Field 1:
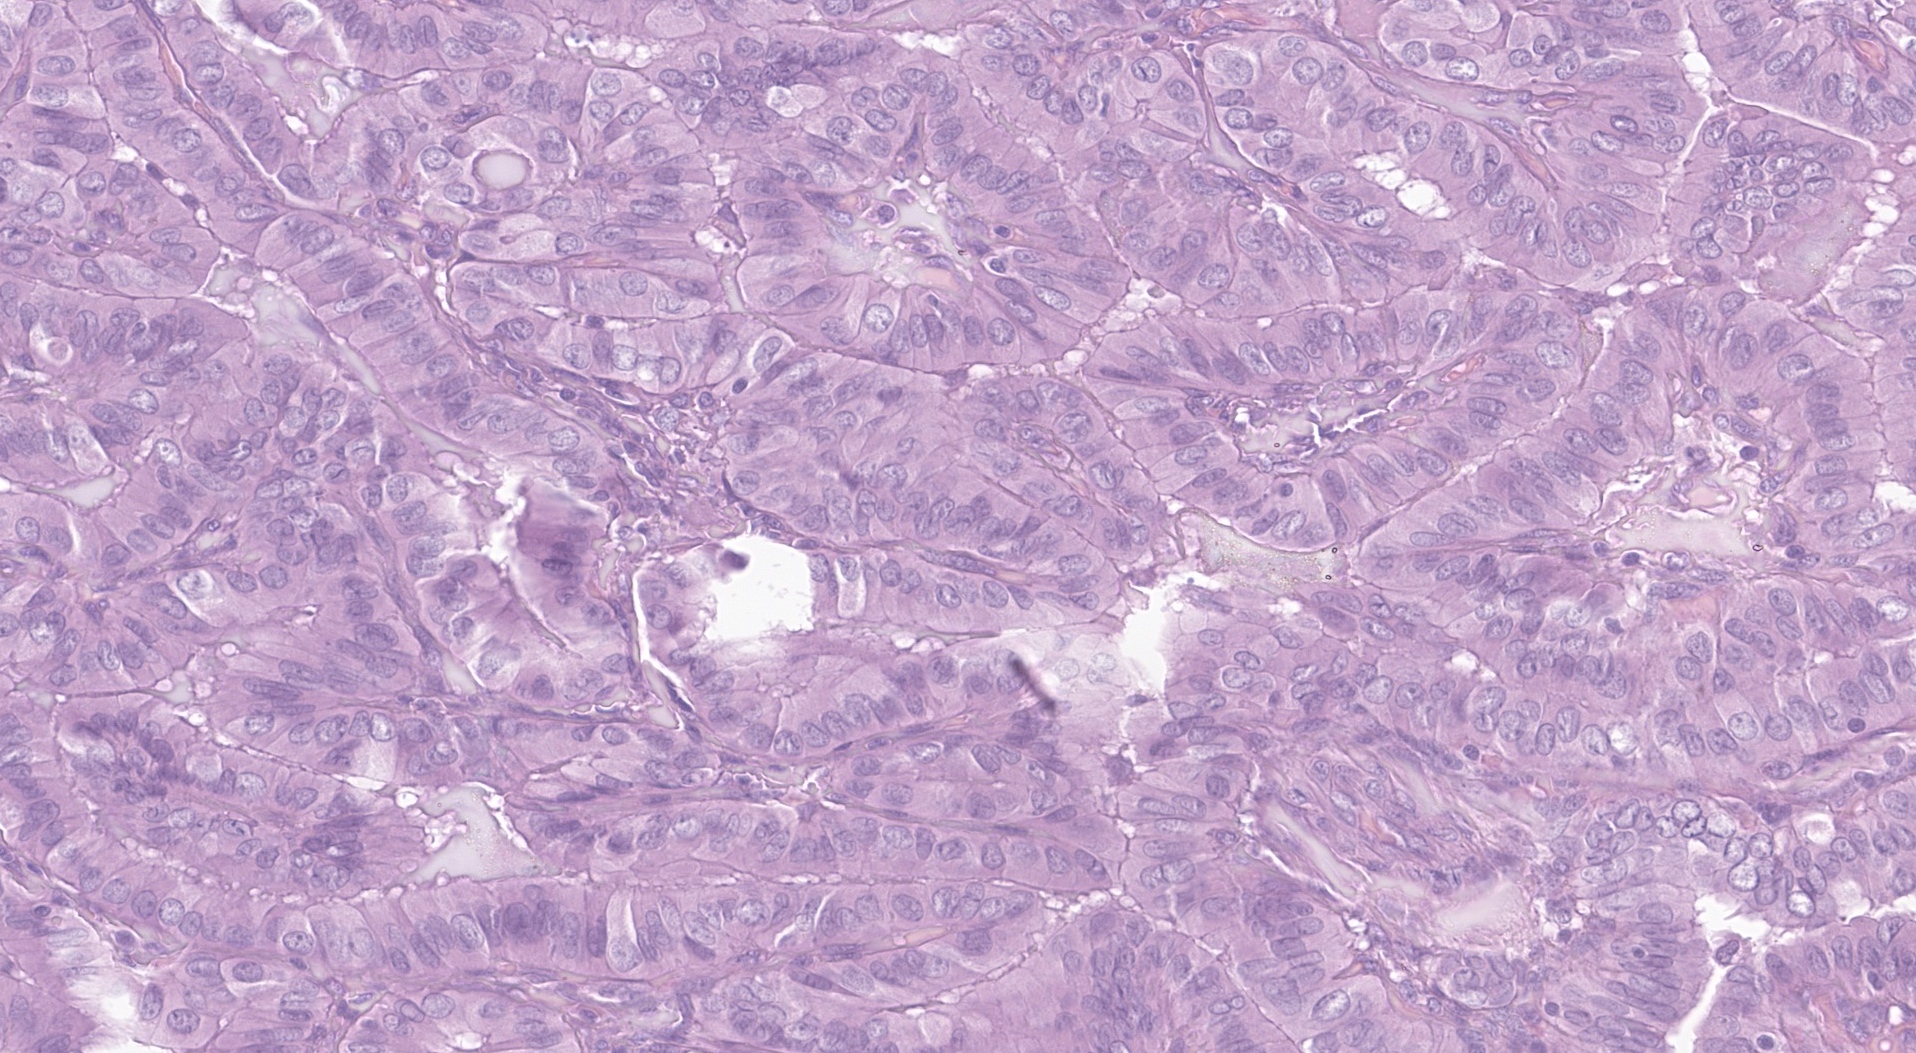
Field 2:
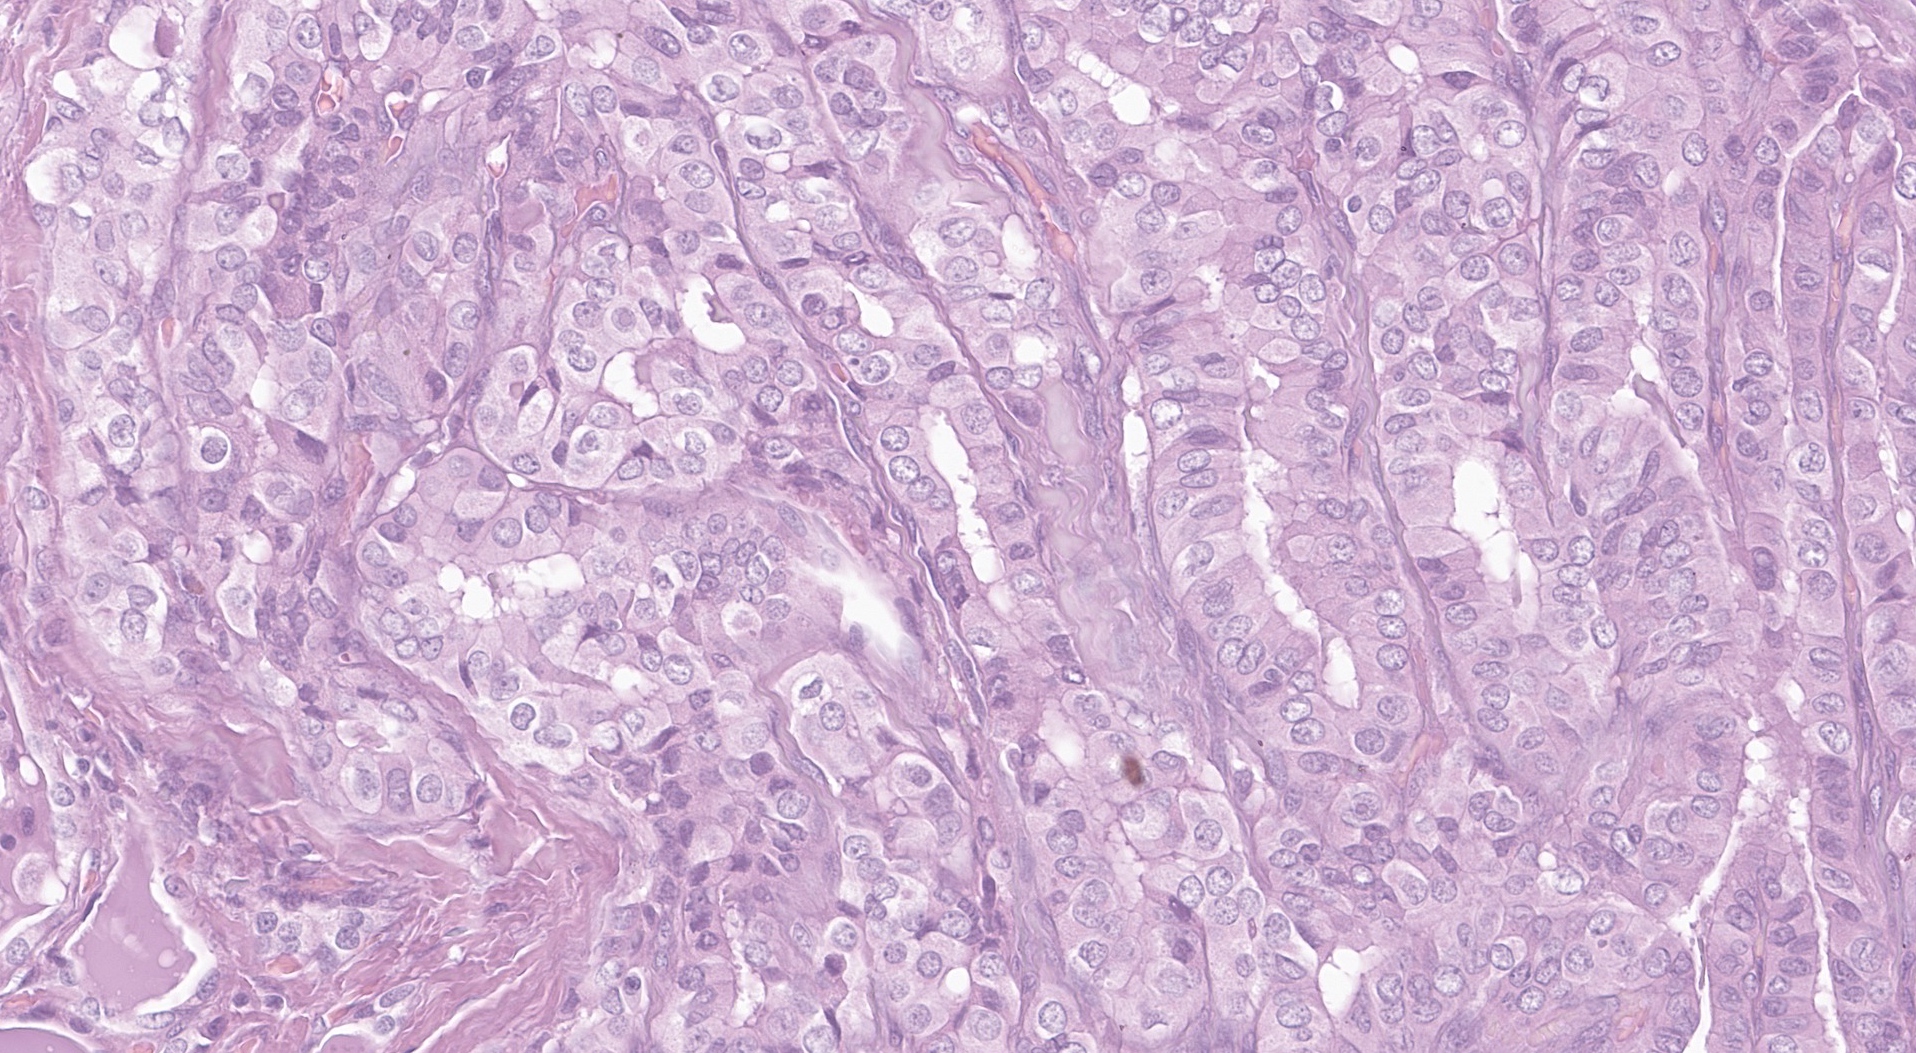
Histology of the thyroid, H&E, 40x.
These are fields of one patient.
The findings are consistent with papillary carcinoma of the thyroid.